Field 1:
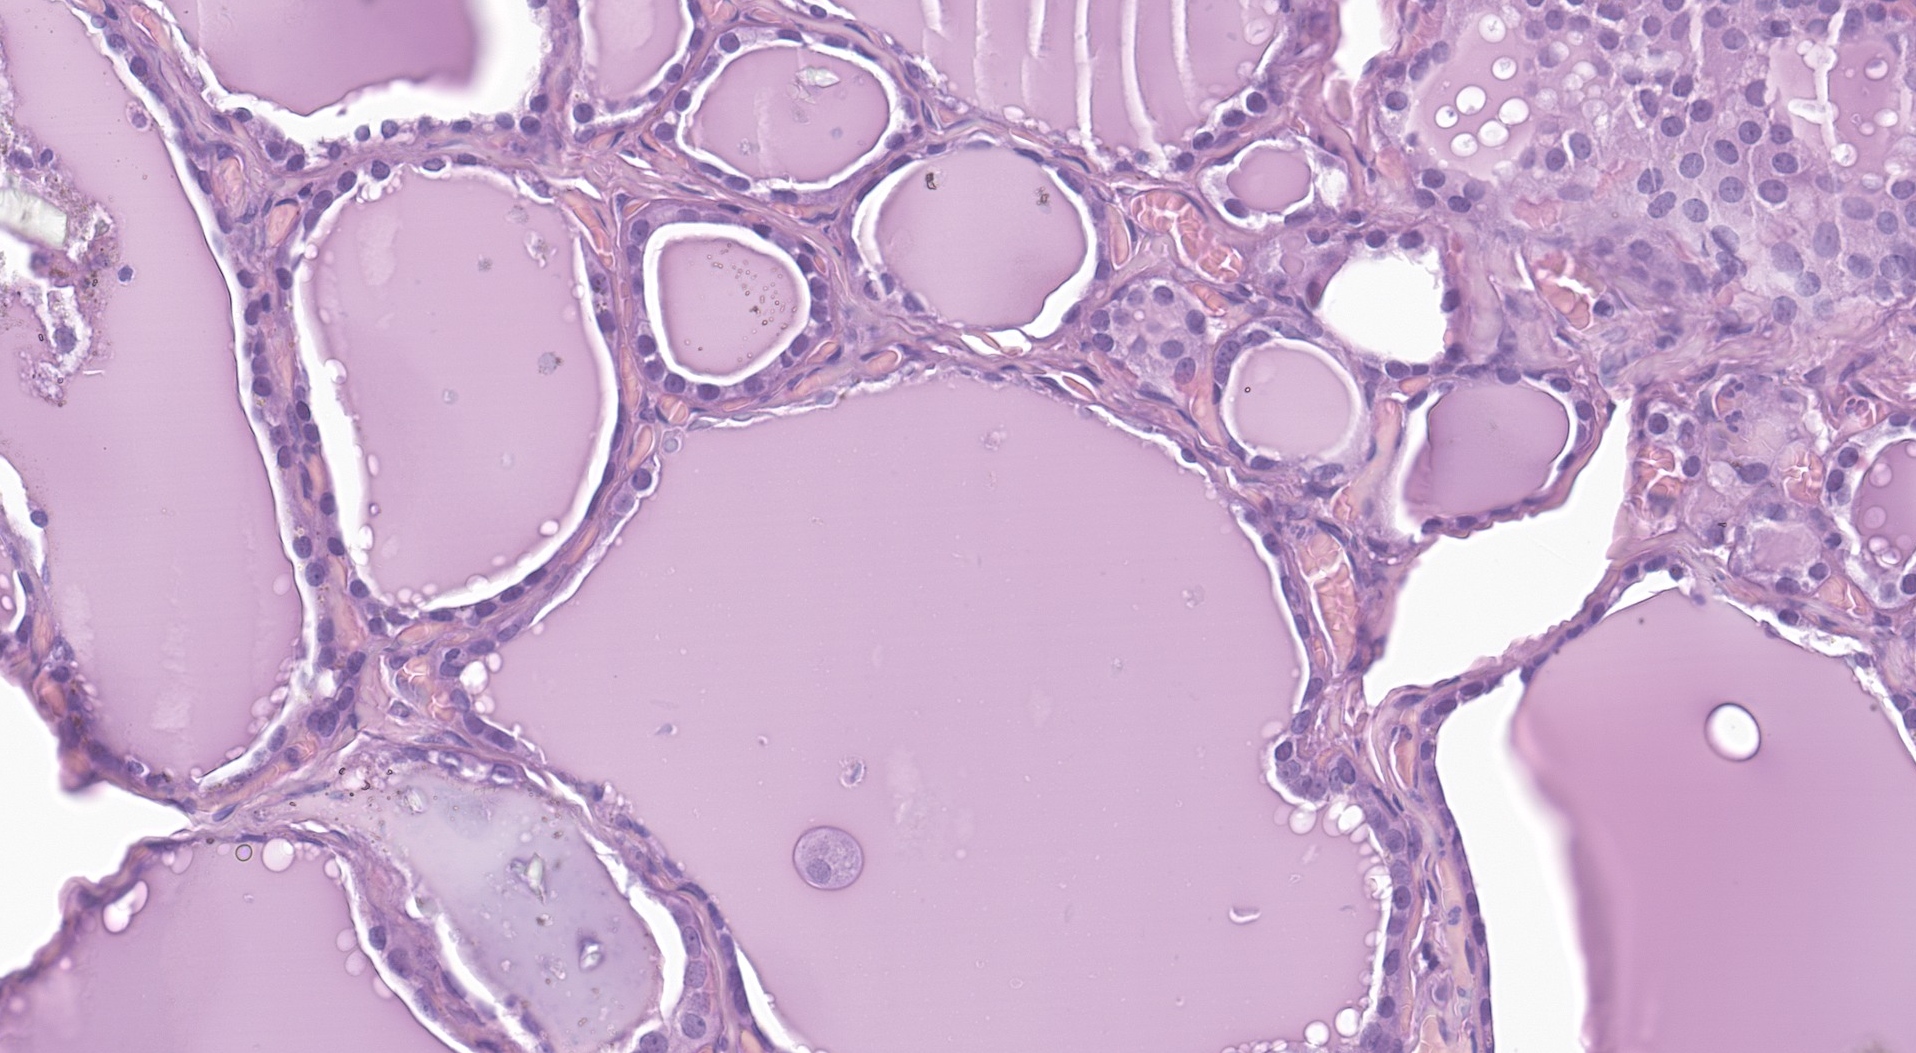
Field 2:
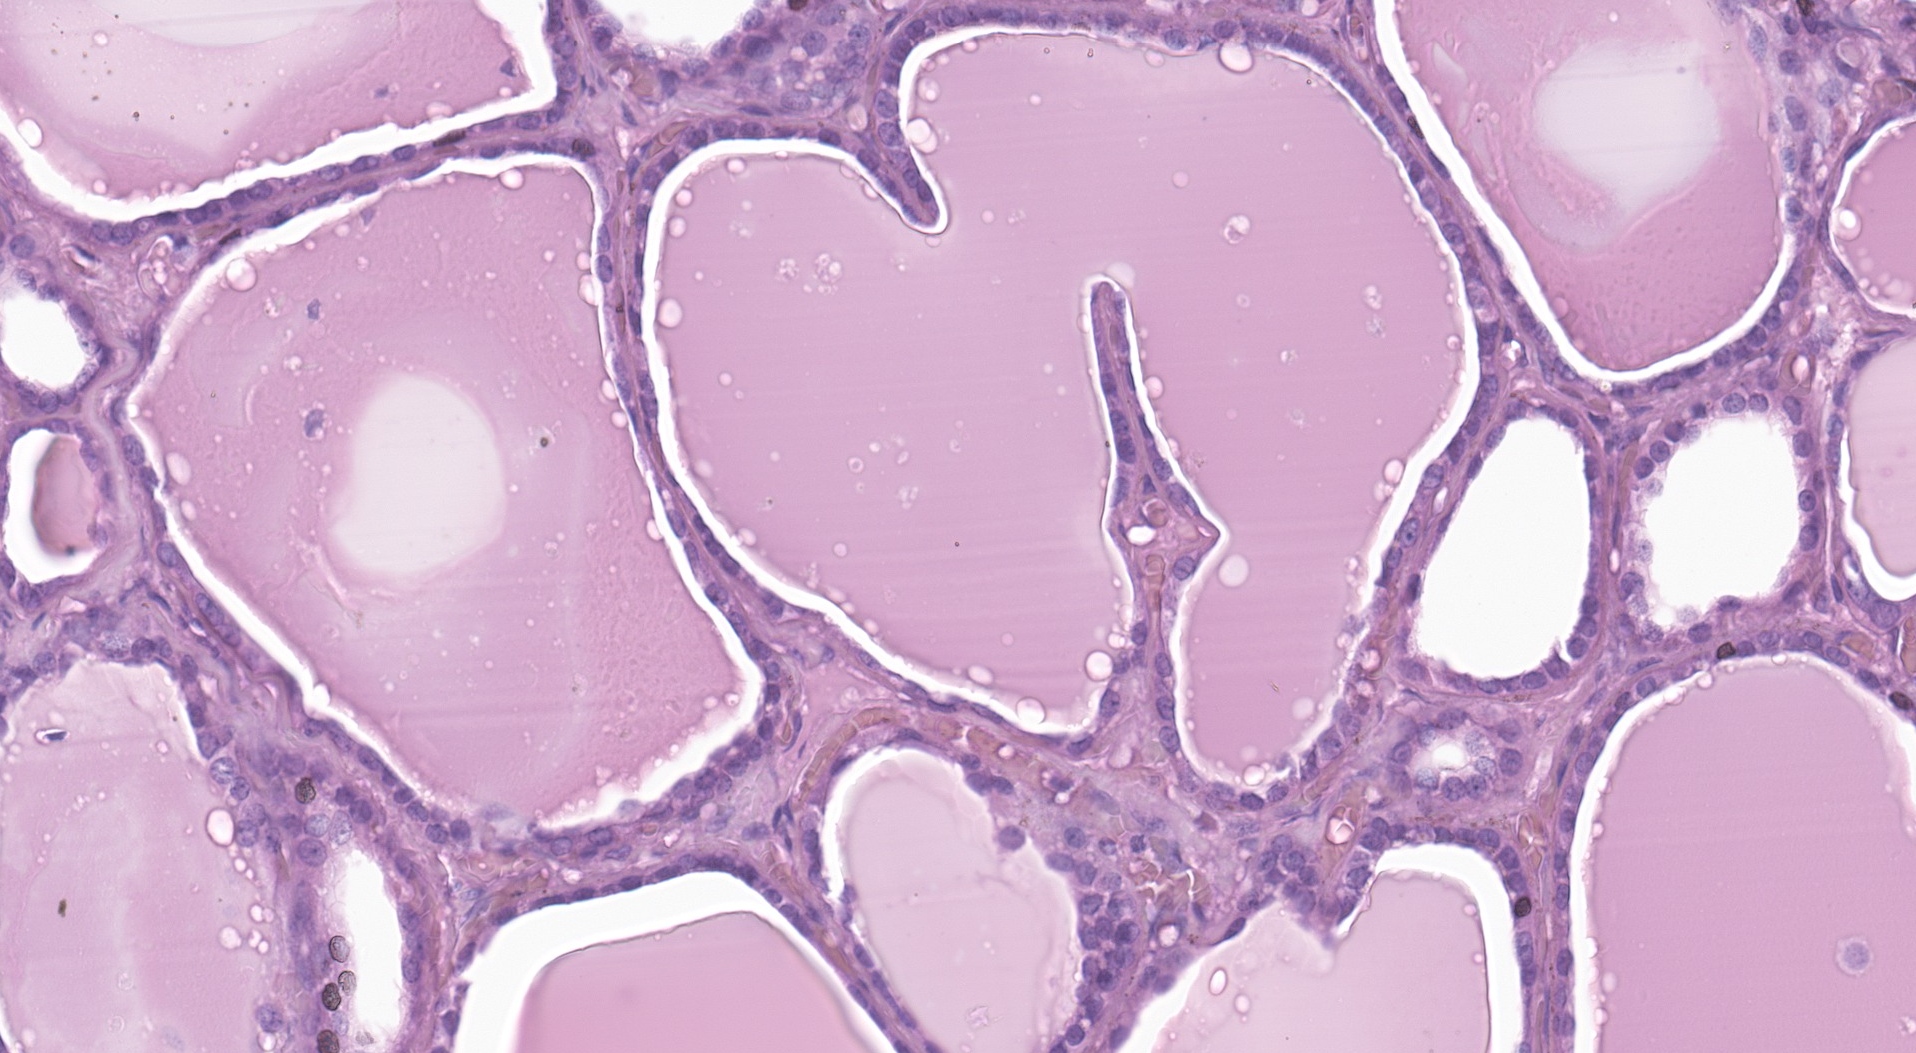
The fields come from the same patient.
Histology of the thyroid, H&E, 40x.
Findings: no features of papillary thyroid carcinoma.